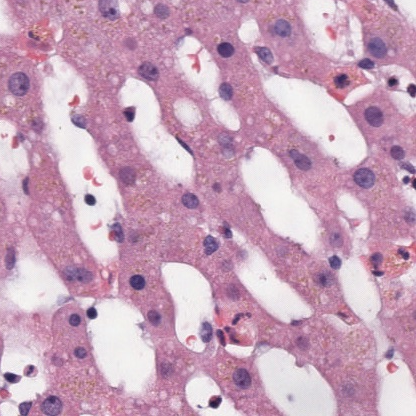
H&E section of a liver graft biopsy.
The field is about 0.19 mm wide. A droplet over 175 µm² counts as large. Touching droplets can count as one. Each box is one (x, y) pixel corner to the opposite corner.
Steatosis: about 1% of the tissue area
Pattern: only small droplets
Droplets: about 25 small fat droplets